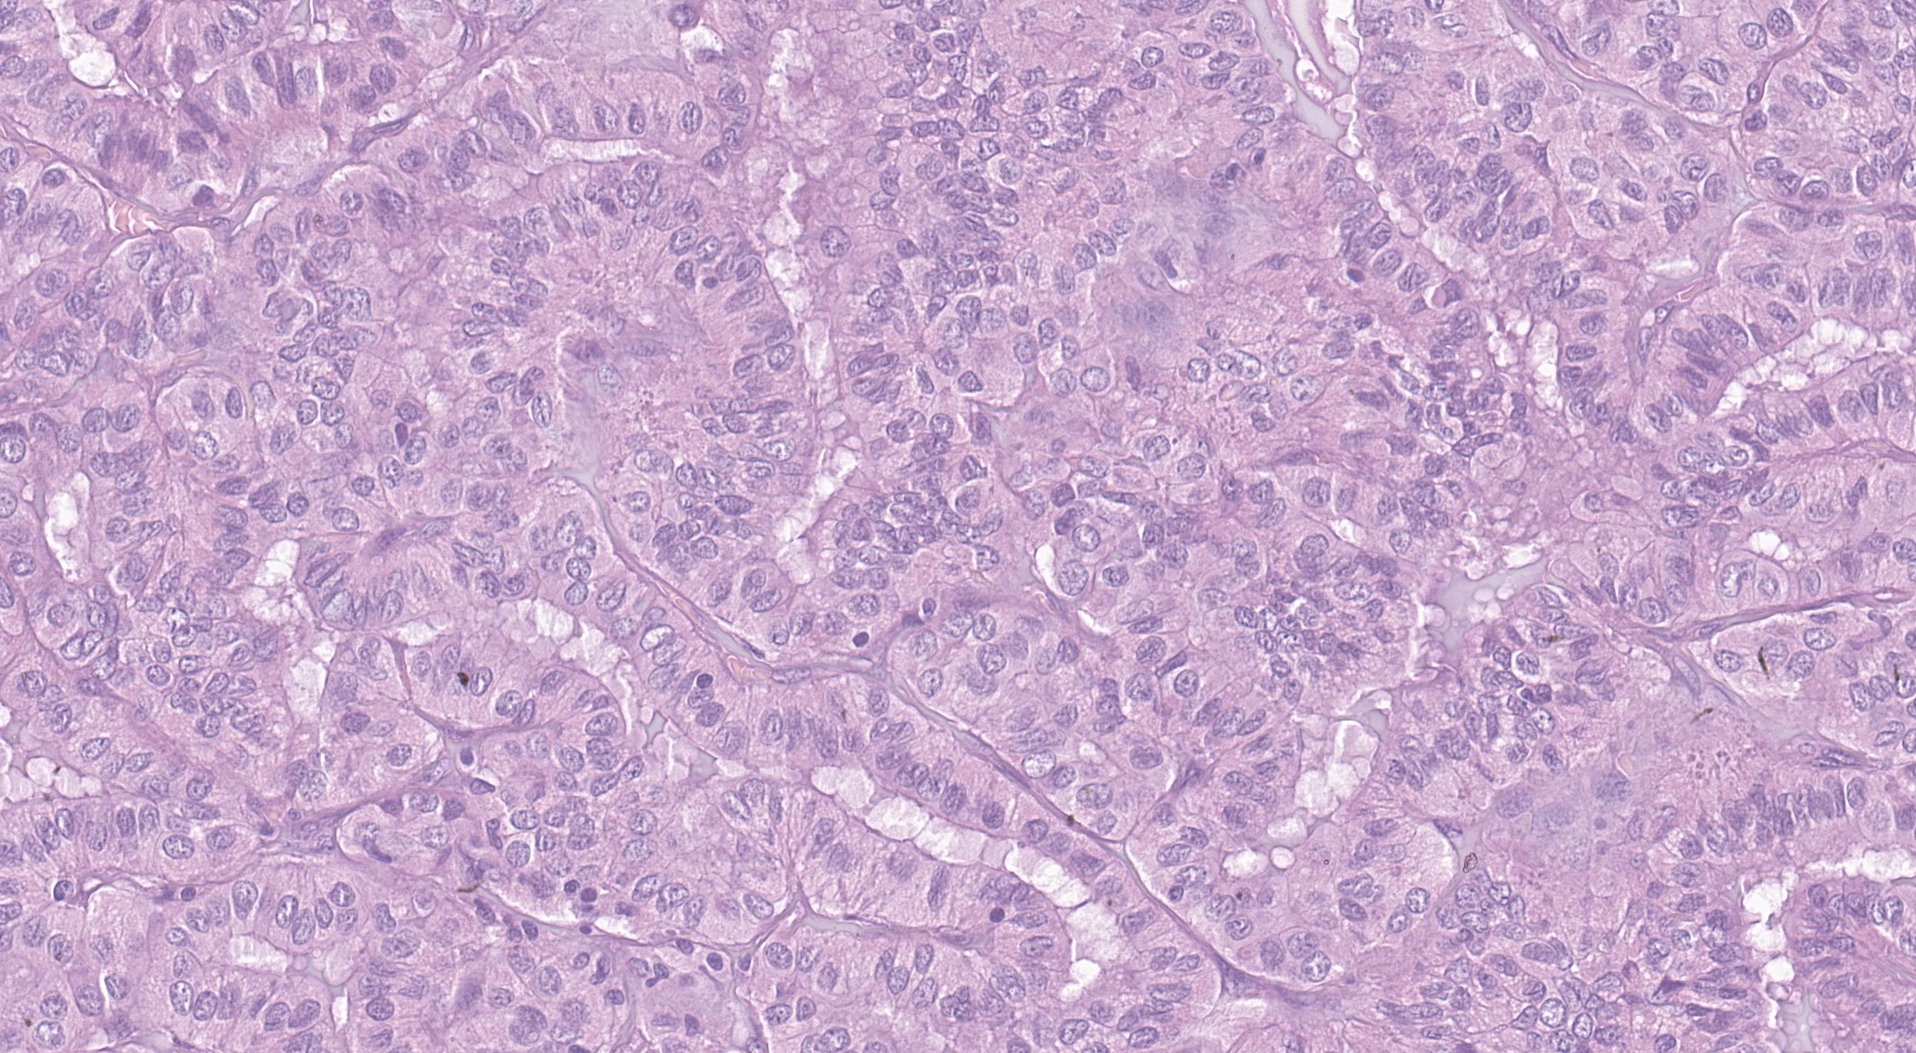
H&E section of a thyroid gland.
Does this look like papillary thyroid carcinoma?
Yes. The tissue shows features of papillary thyroid carcinoma.